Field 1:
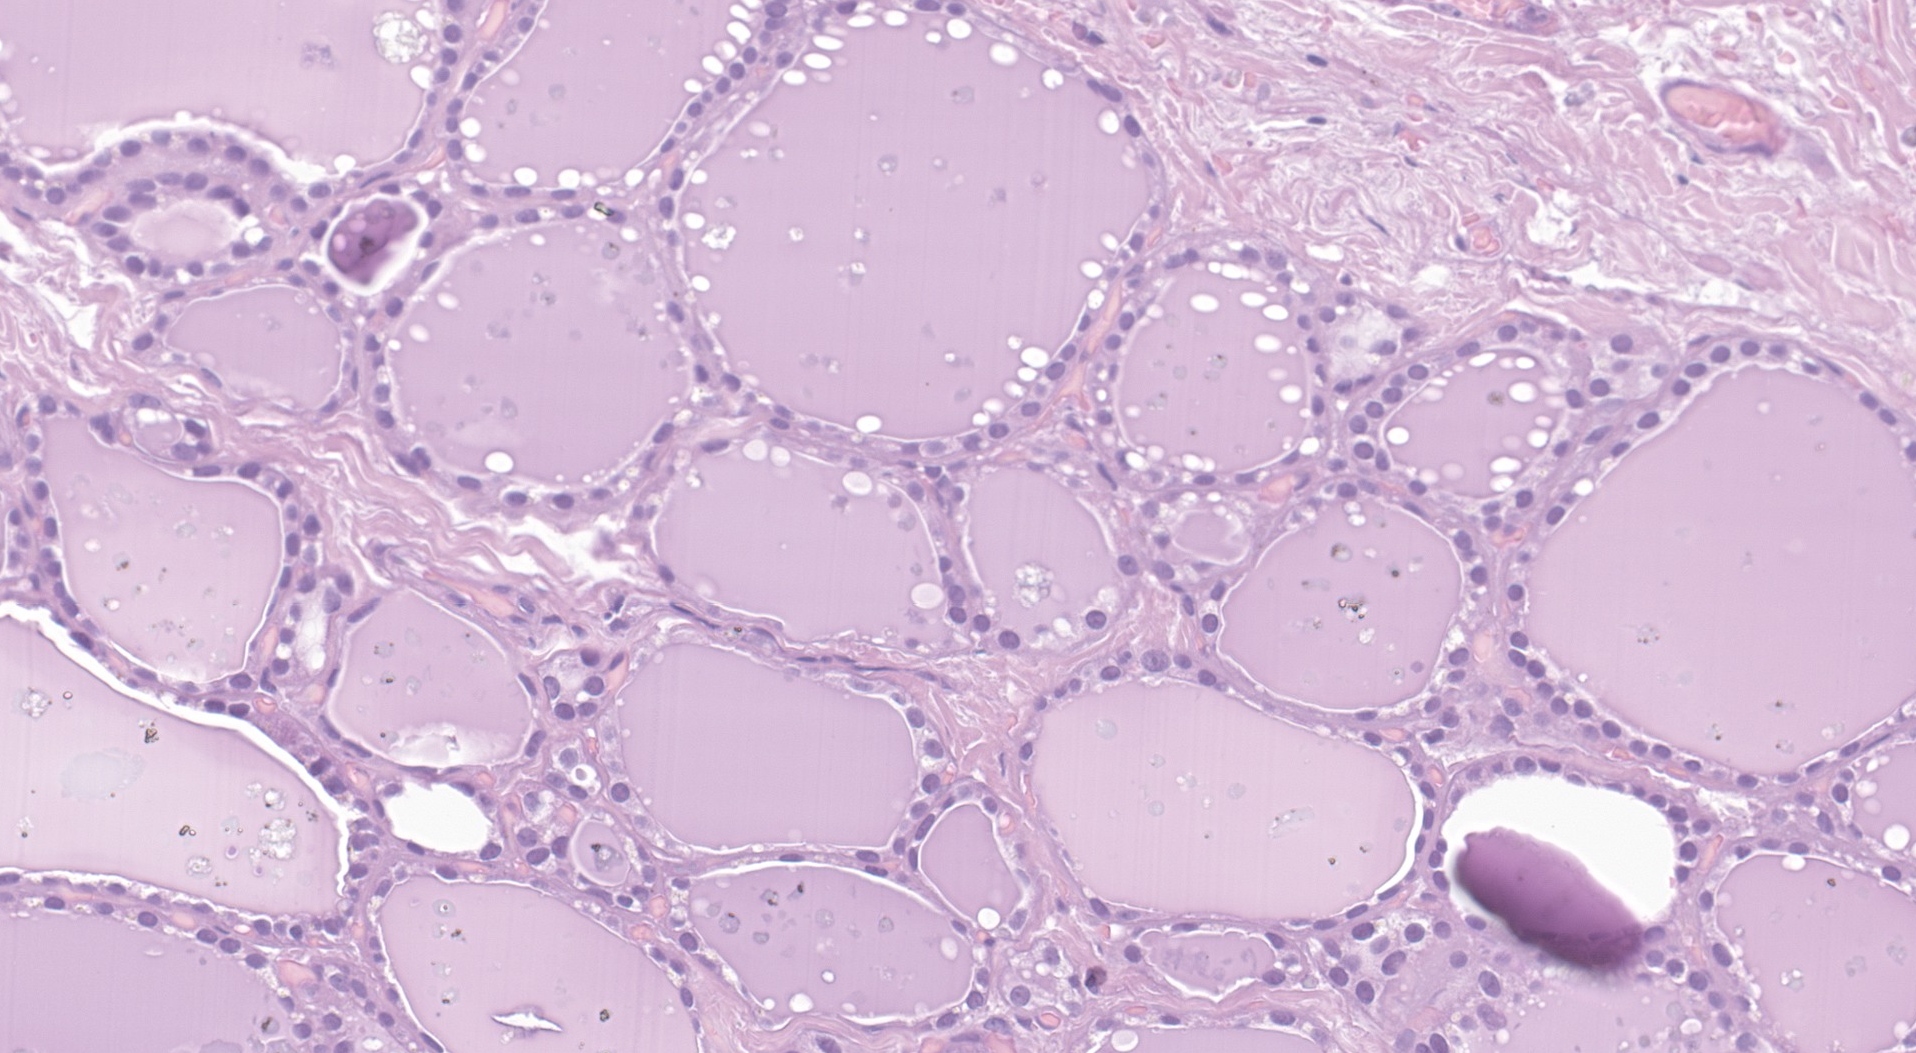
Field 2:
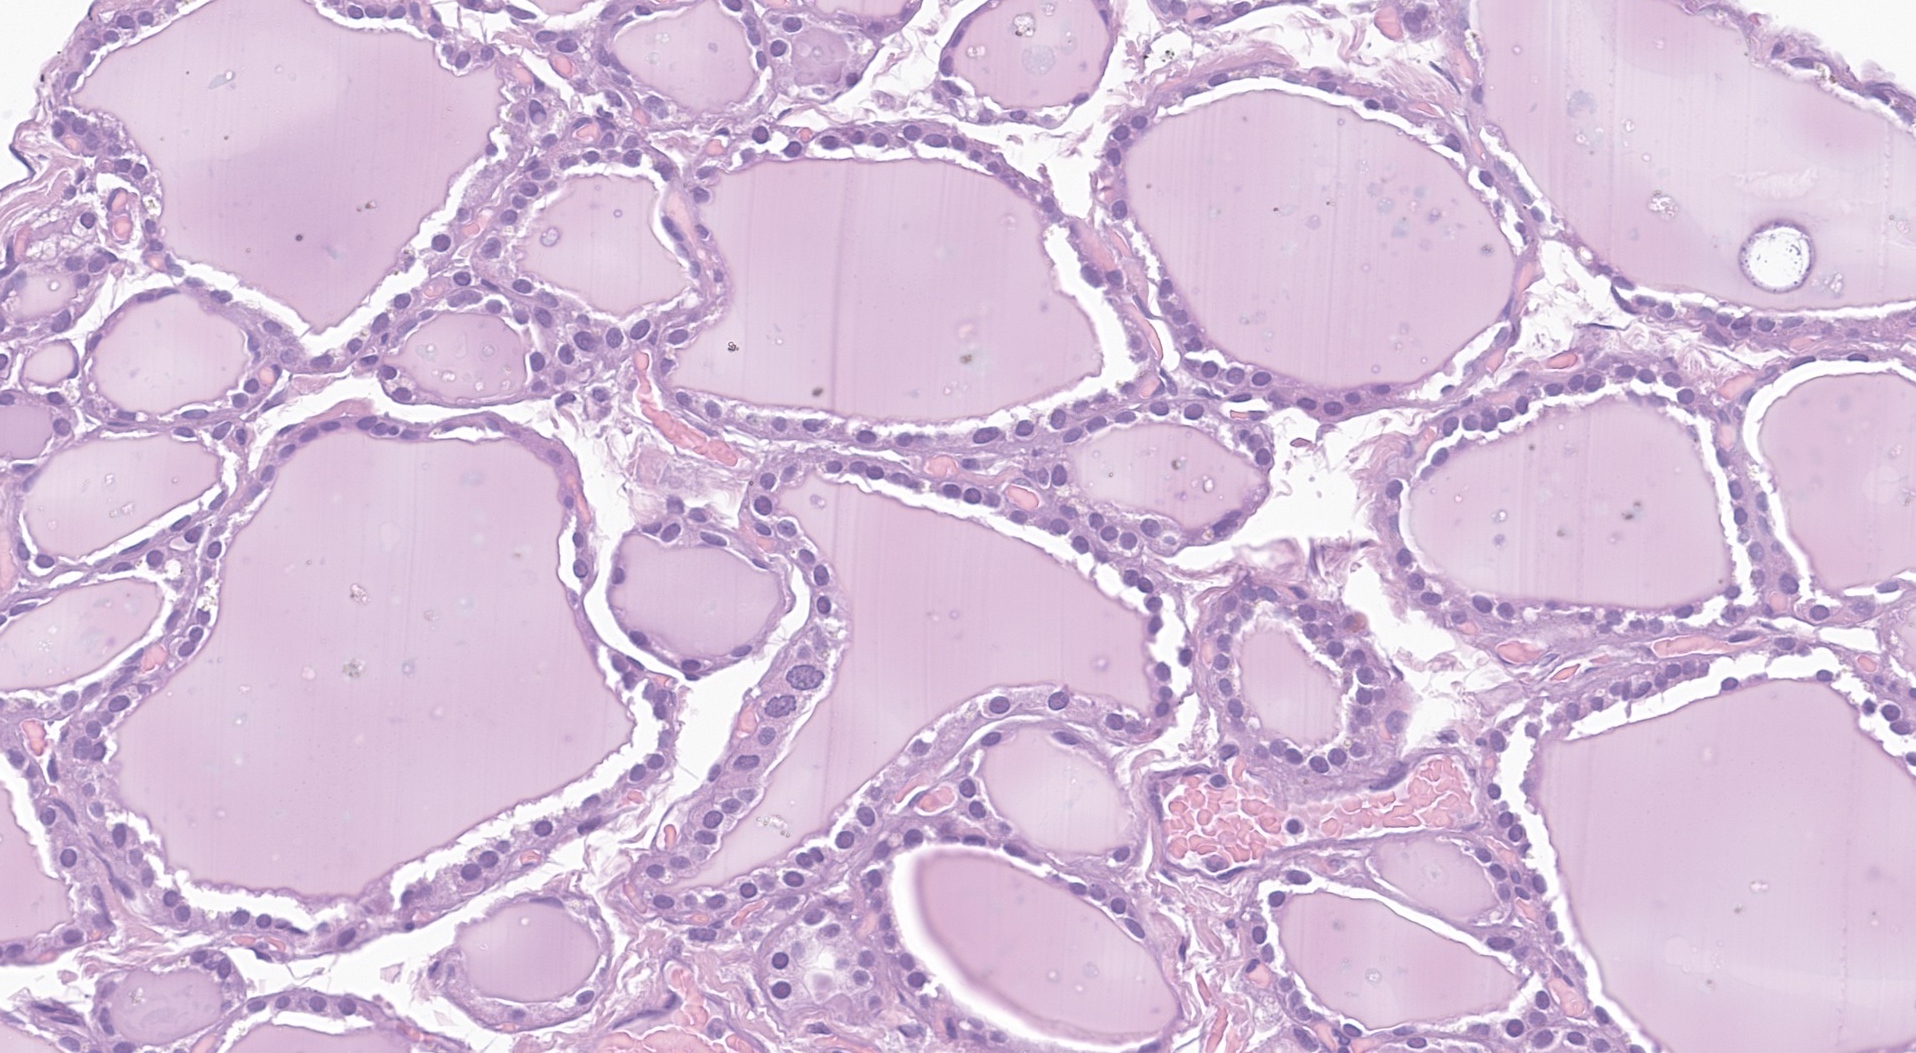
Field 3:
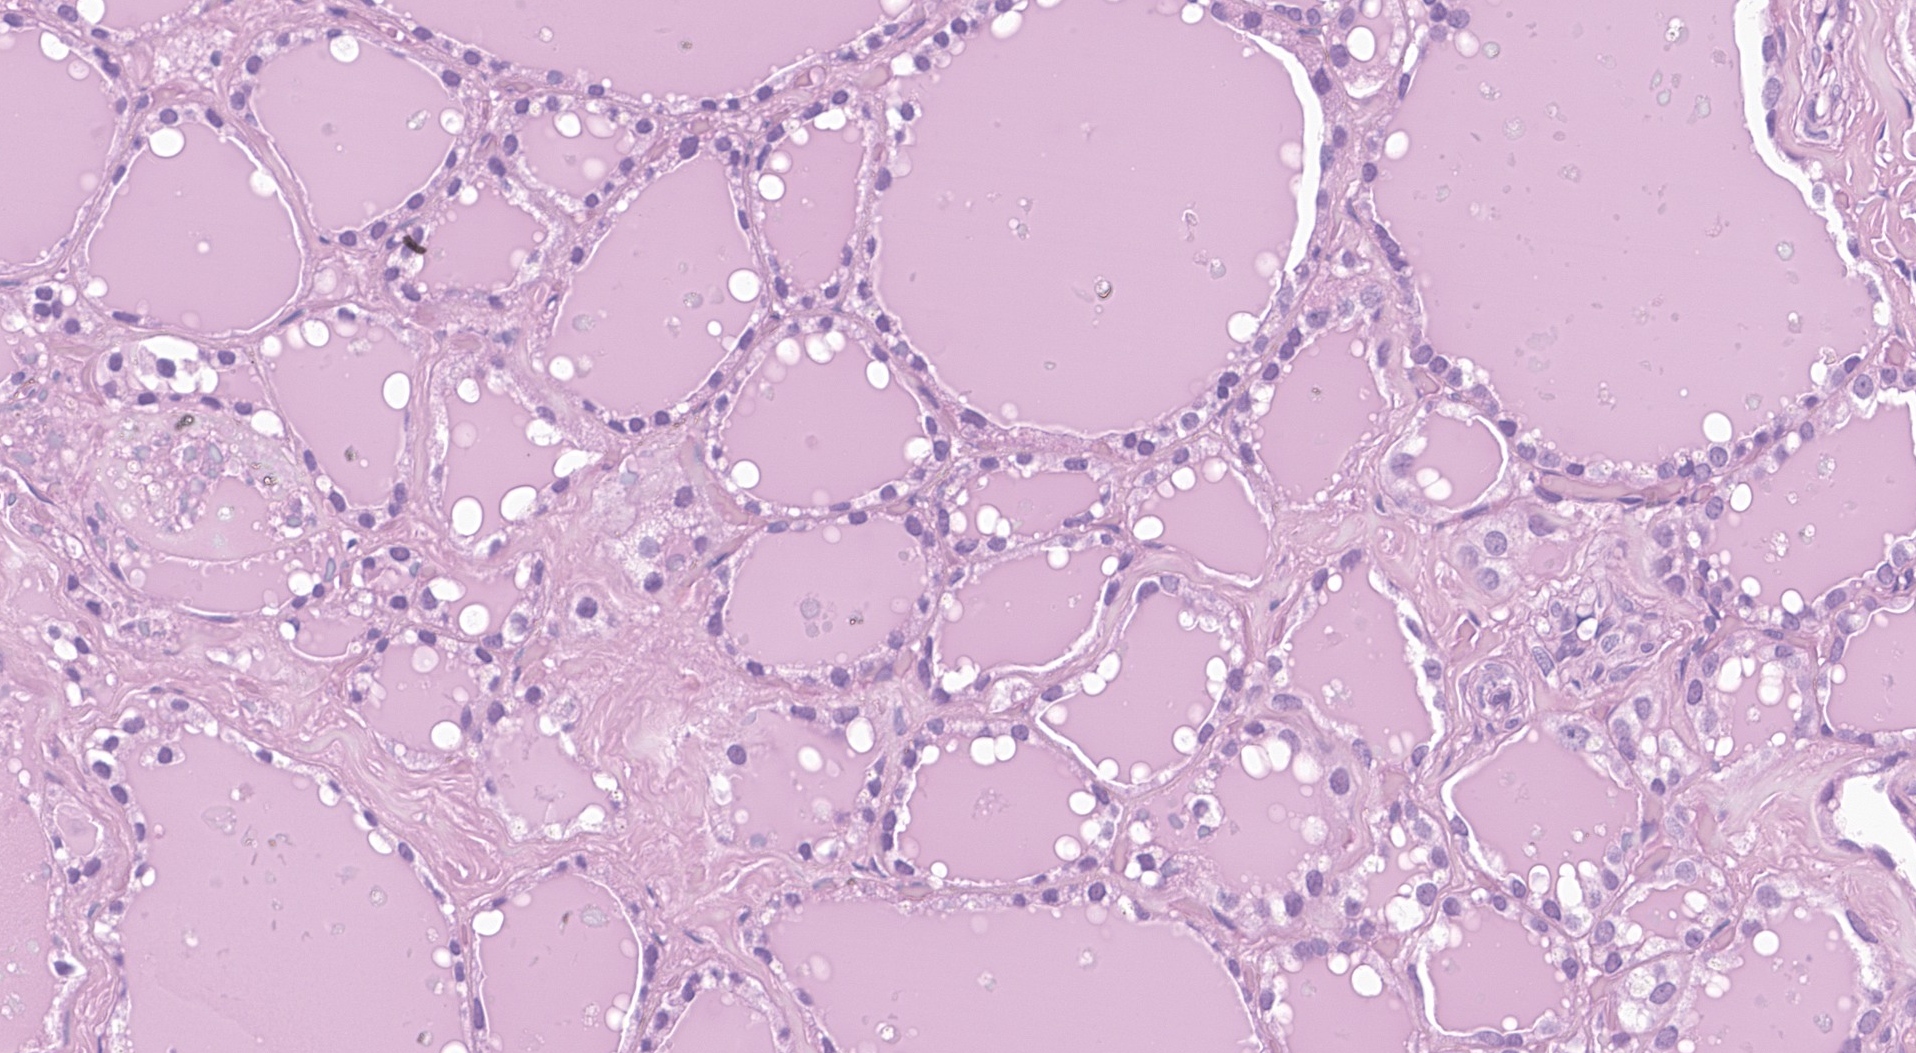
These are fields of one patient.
Histology of the thyroid, H&E, 40x.
Field 1: thyroid tissue without features of papillary carcinoma.
Field 2: thyroid tissue without features of papillary carcinoma.
Field 3: thyroid tissue without features of papillary carcinoma.